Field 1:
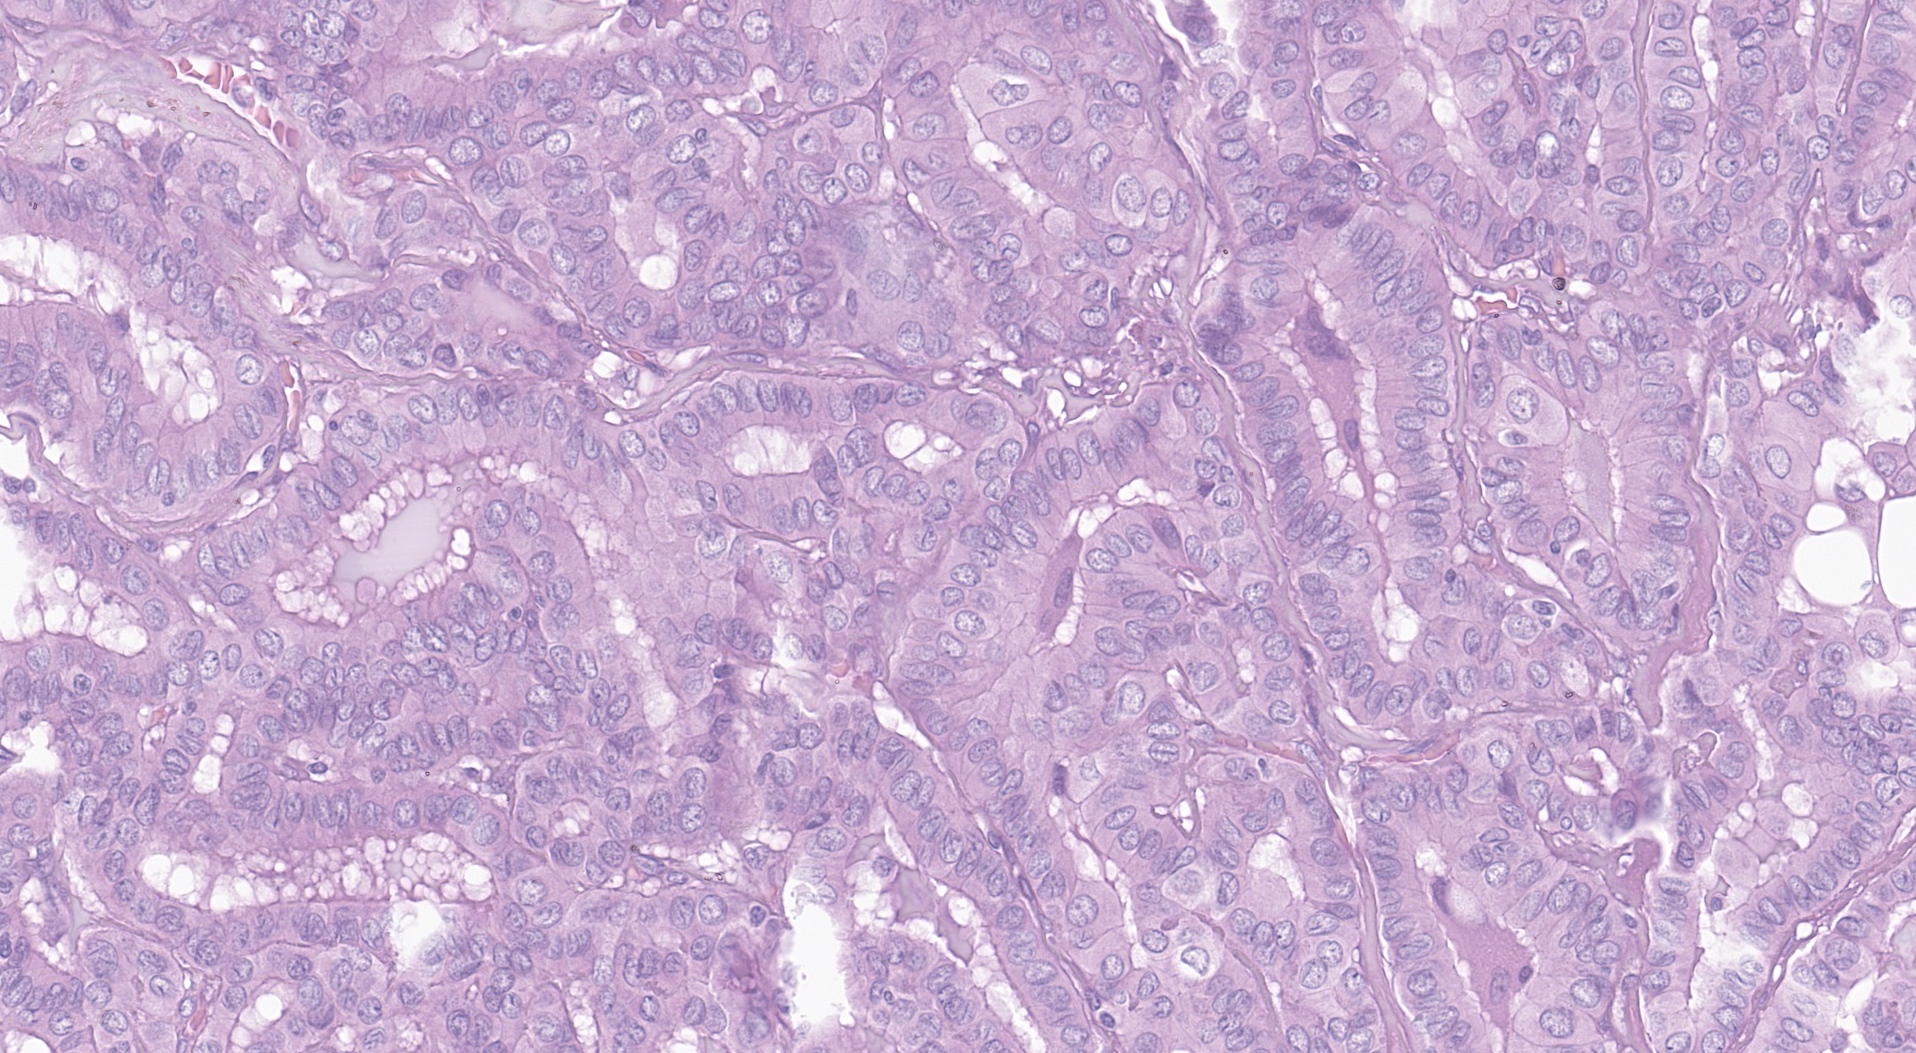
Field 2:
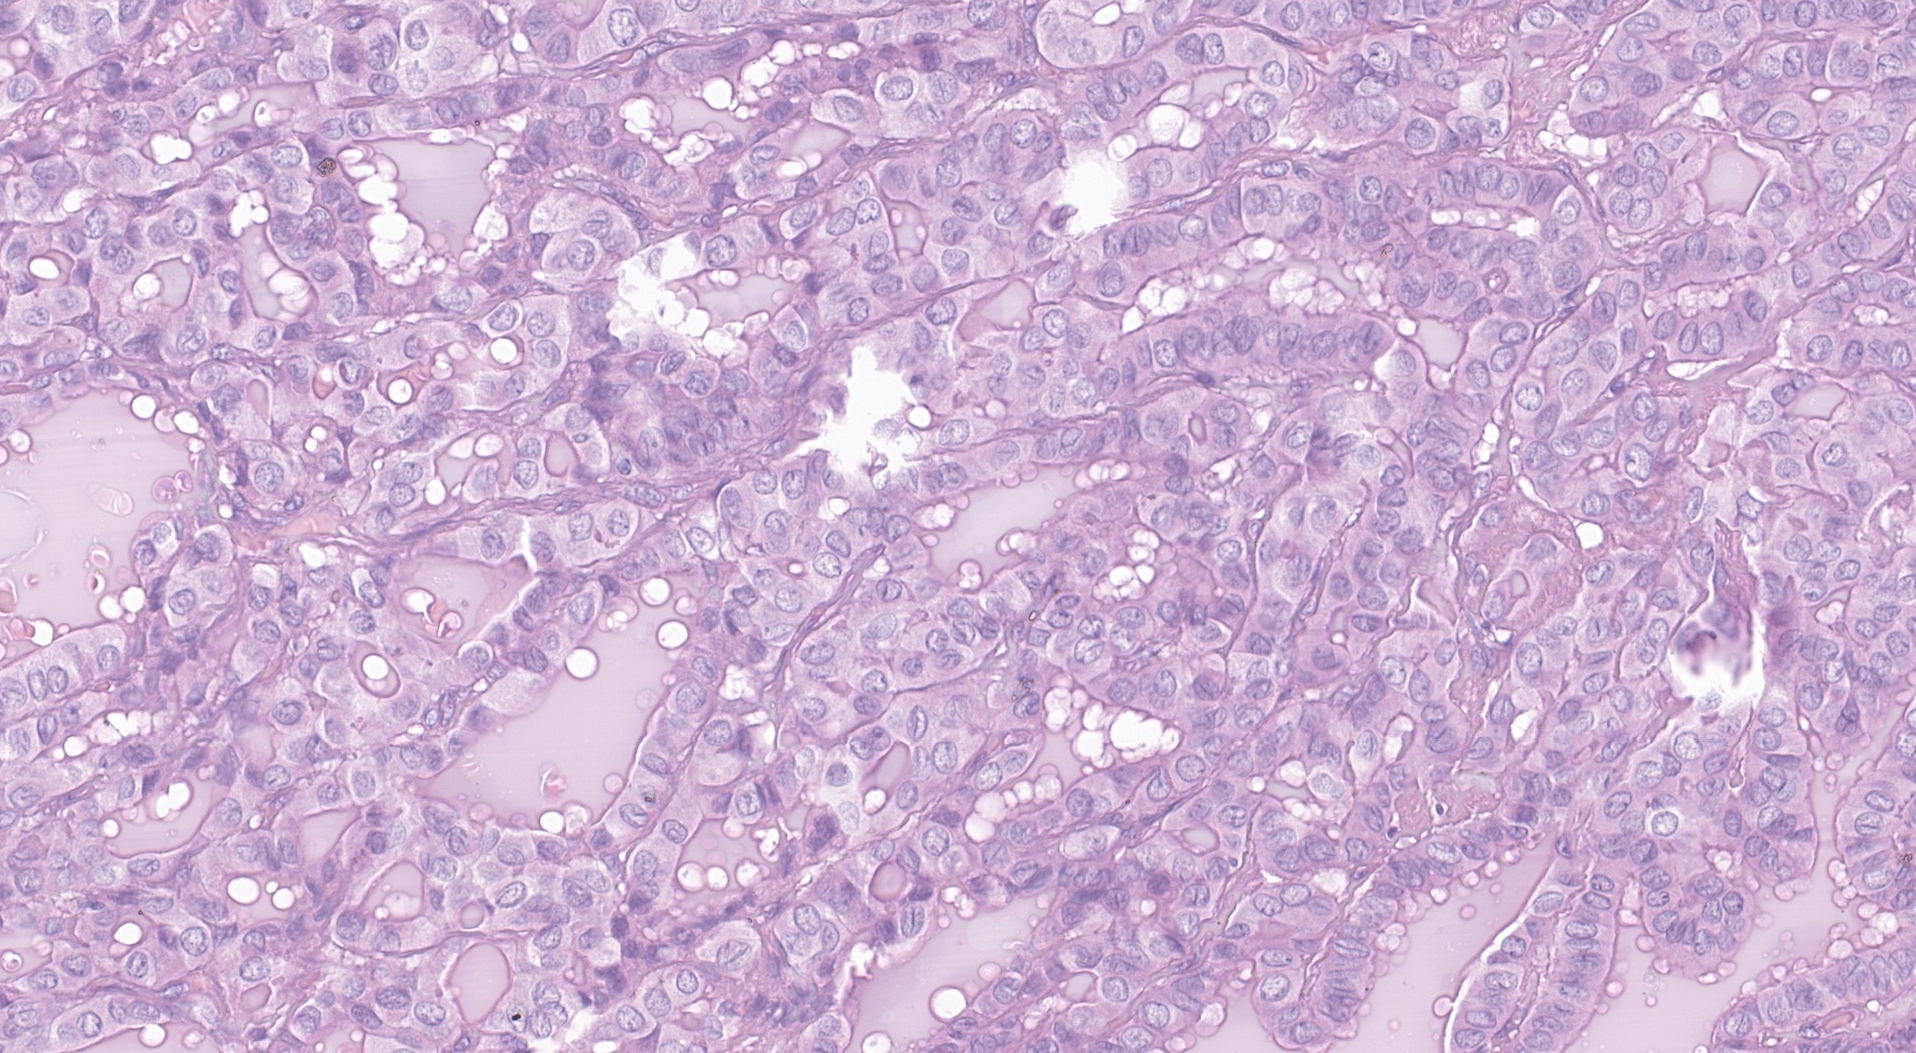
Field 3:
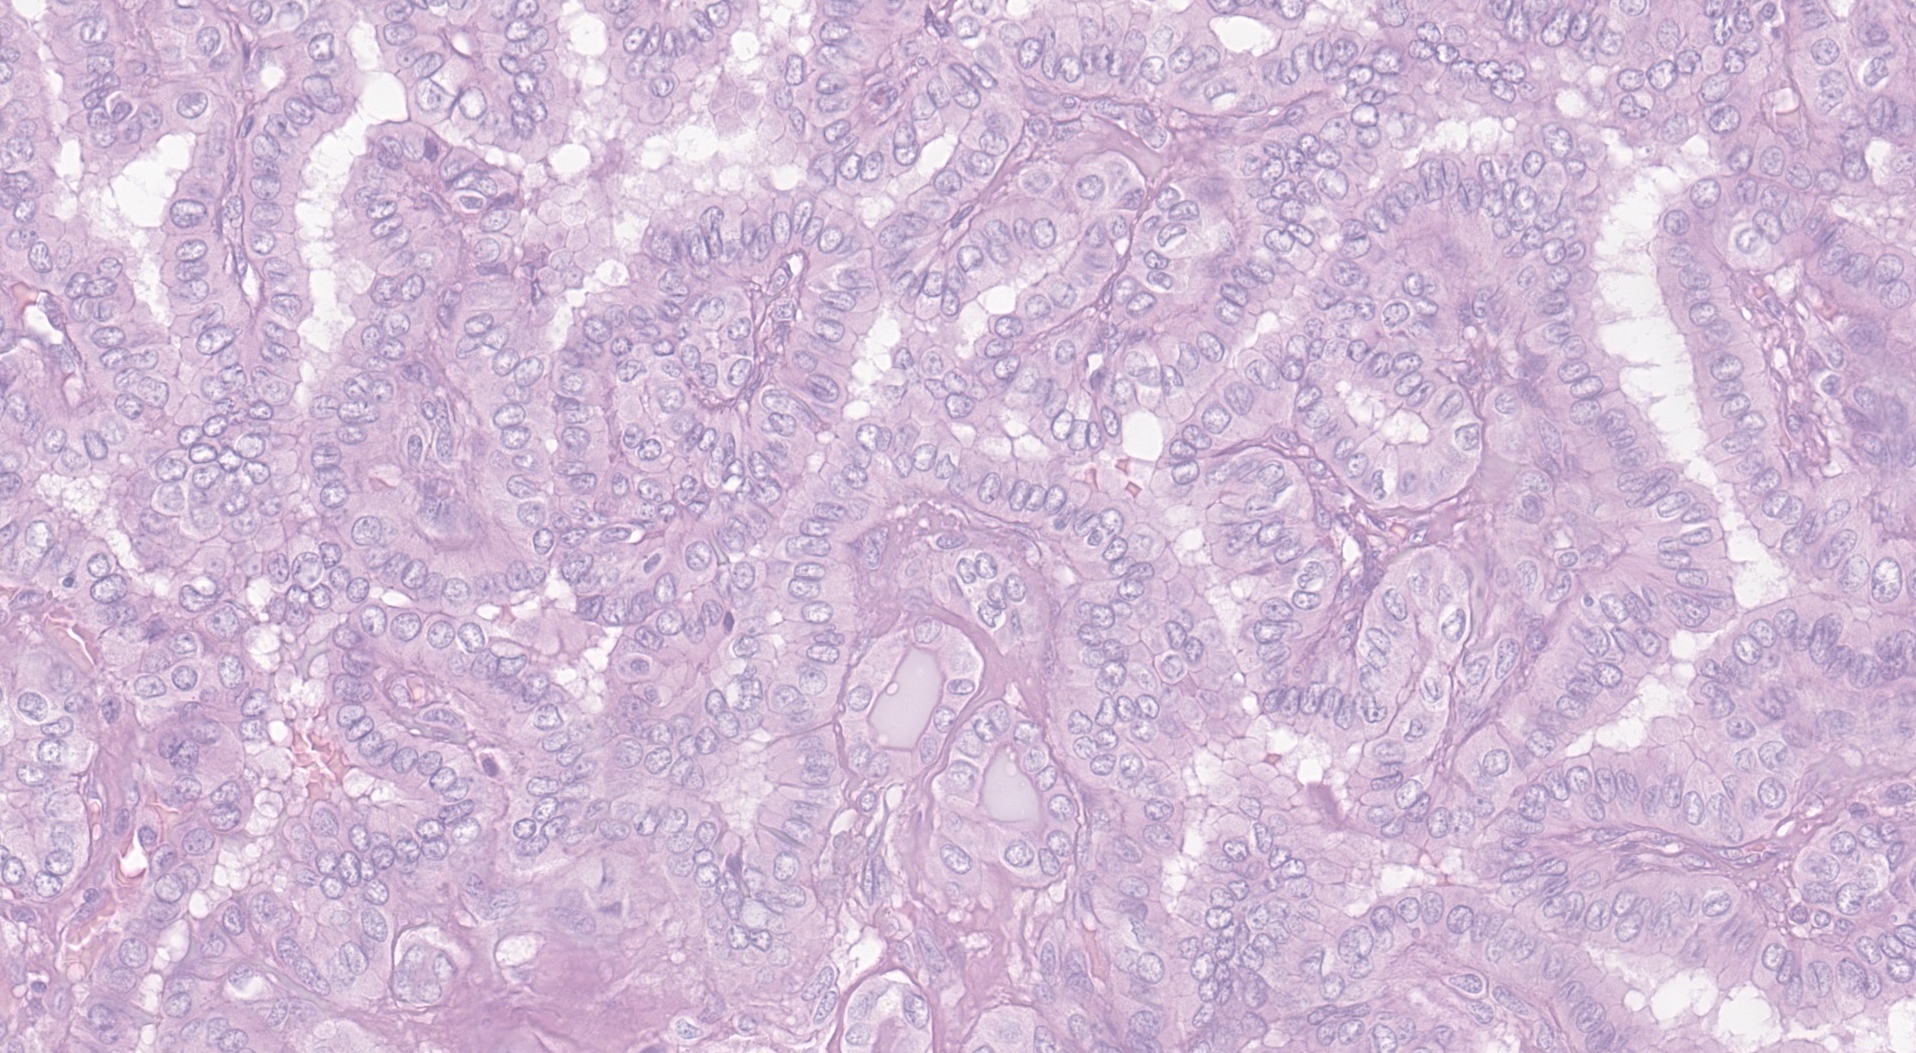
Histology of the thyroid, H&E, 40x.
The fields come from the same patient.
Findings: features of papillary thyroid carcinoma (PTC).